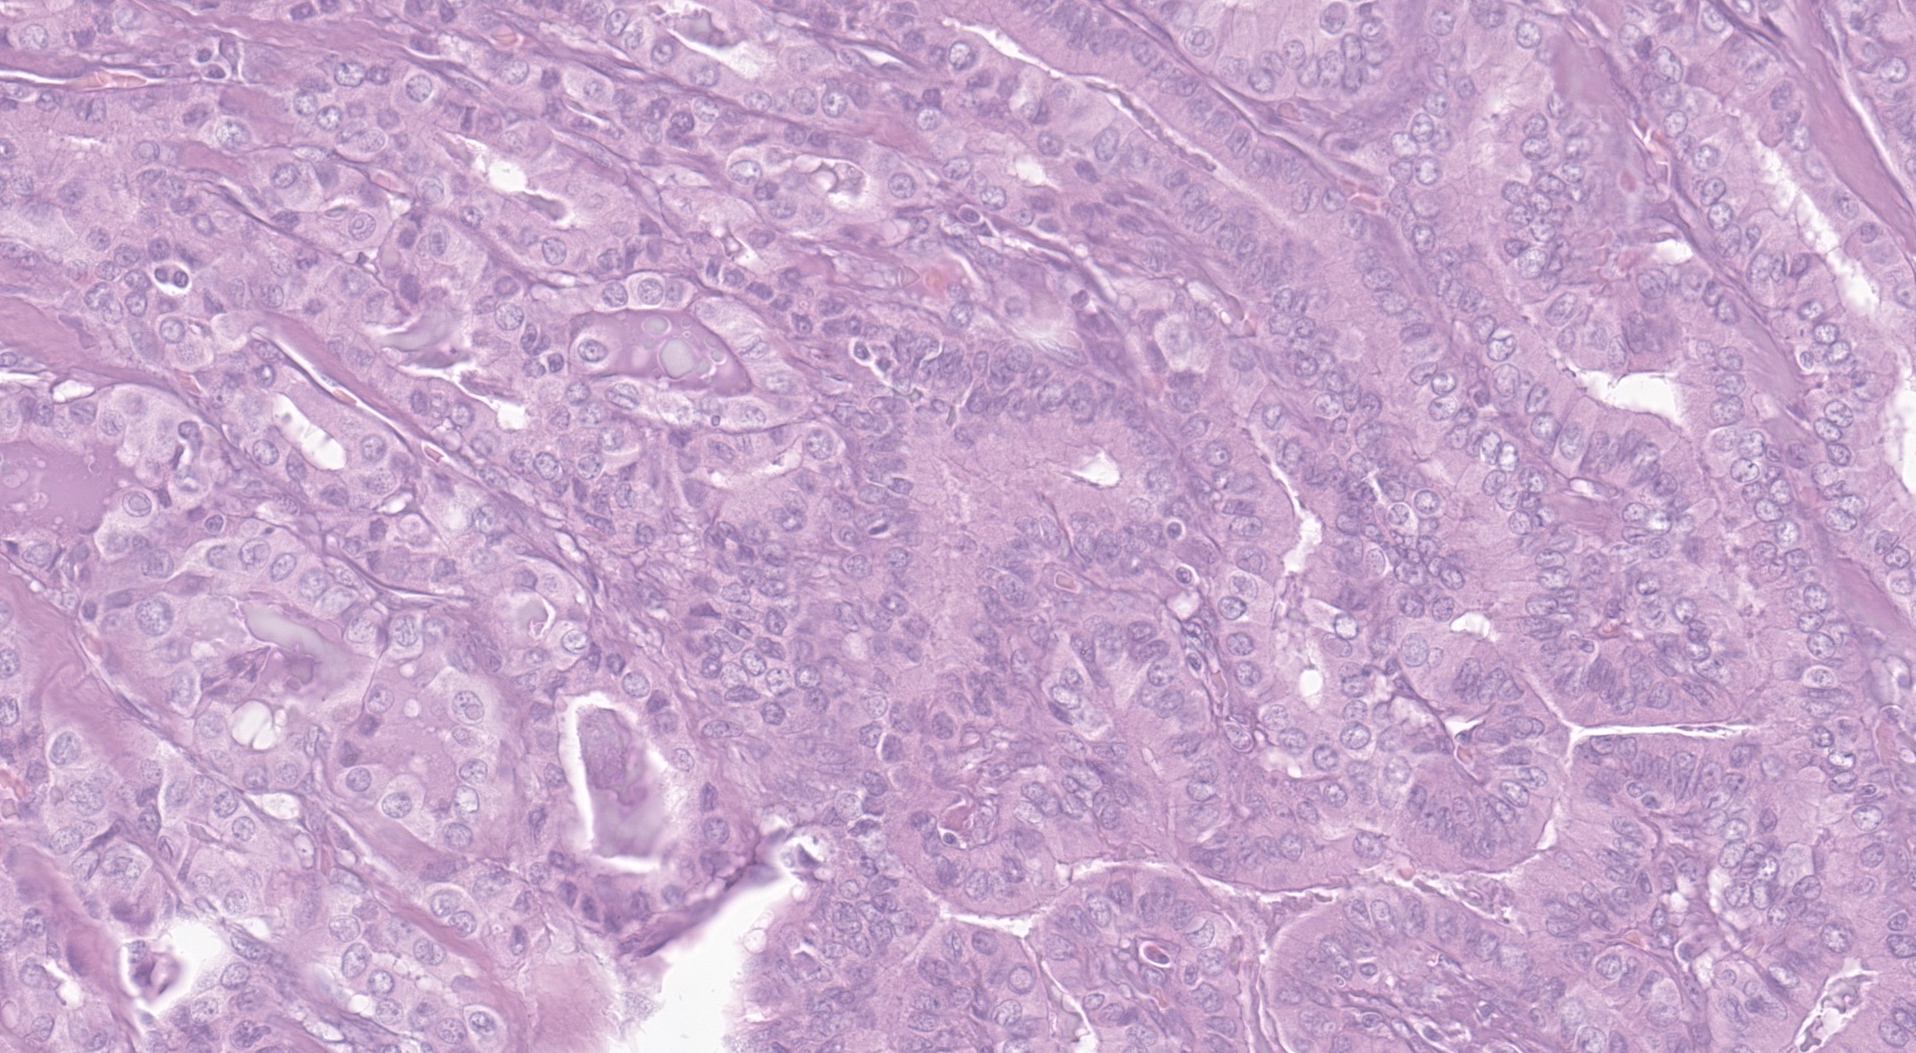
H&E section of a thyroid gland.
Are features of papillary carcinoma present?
Yes. The appearance is that of papillary thyroid carcinoma.